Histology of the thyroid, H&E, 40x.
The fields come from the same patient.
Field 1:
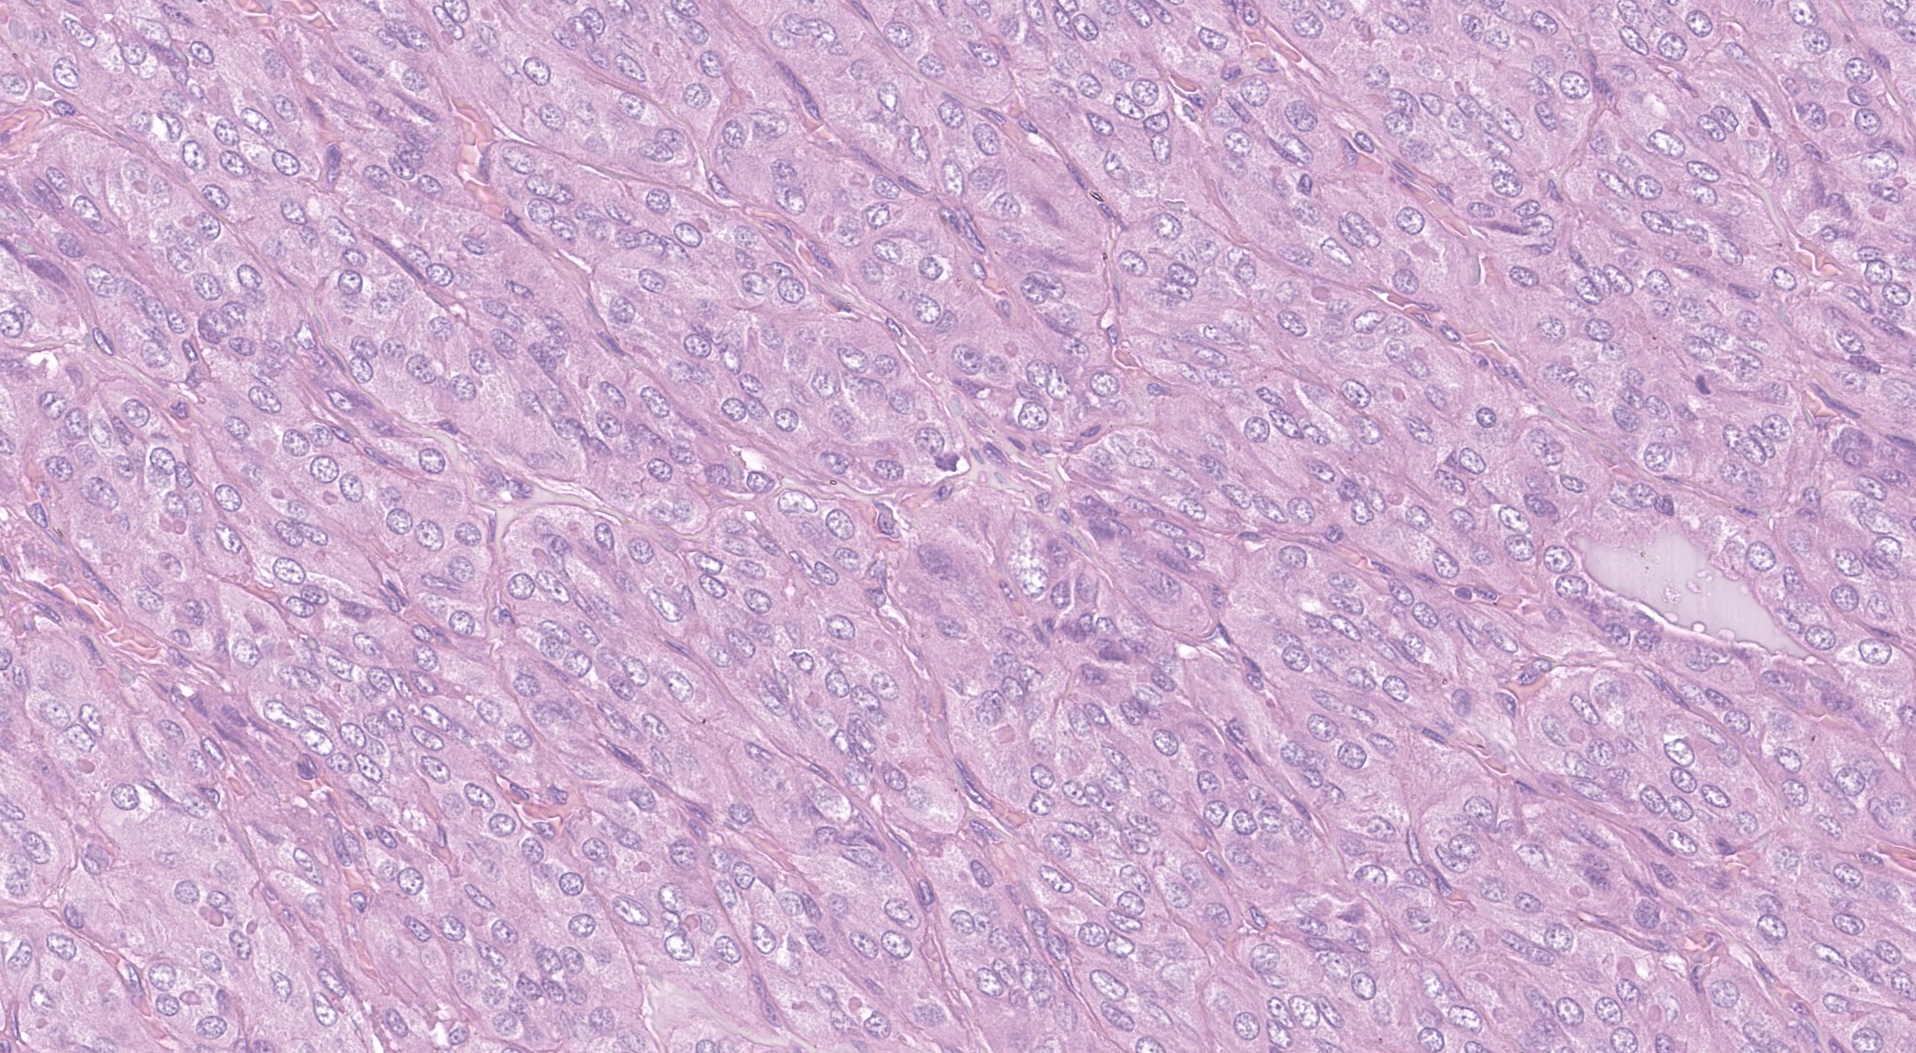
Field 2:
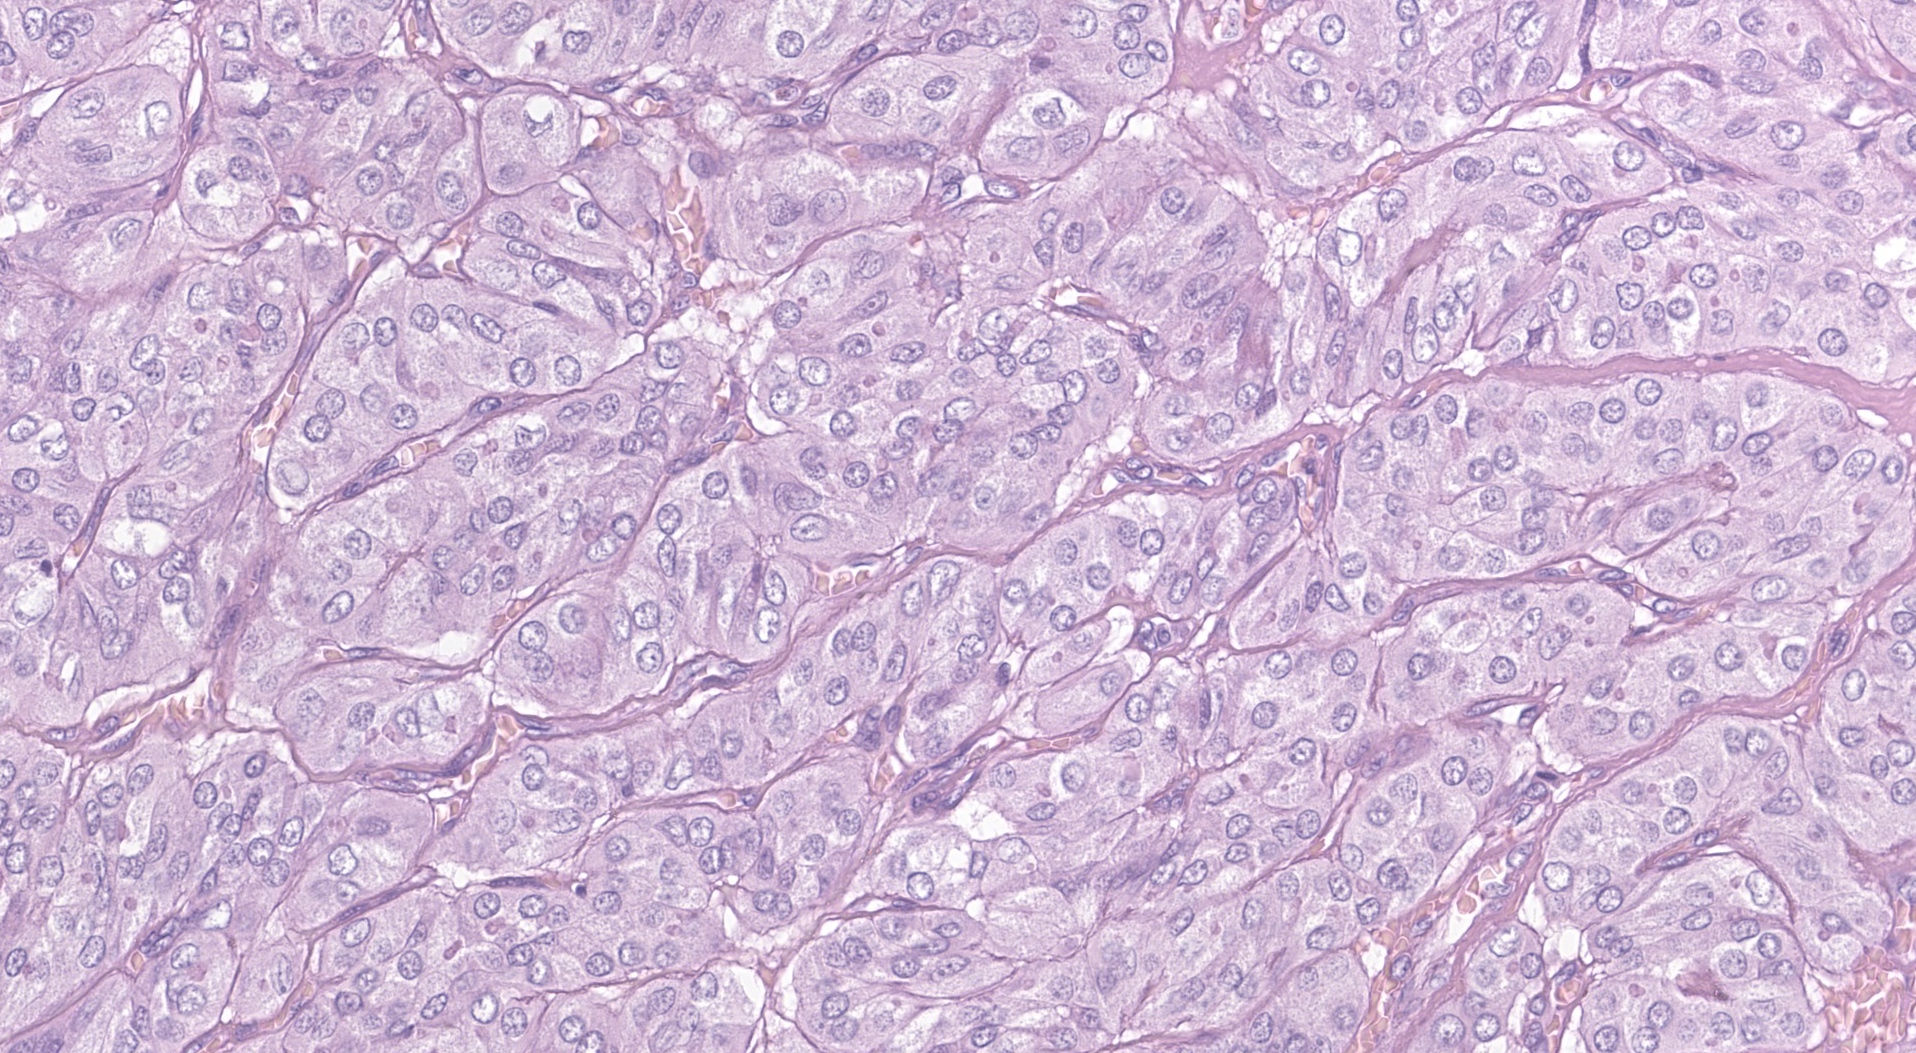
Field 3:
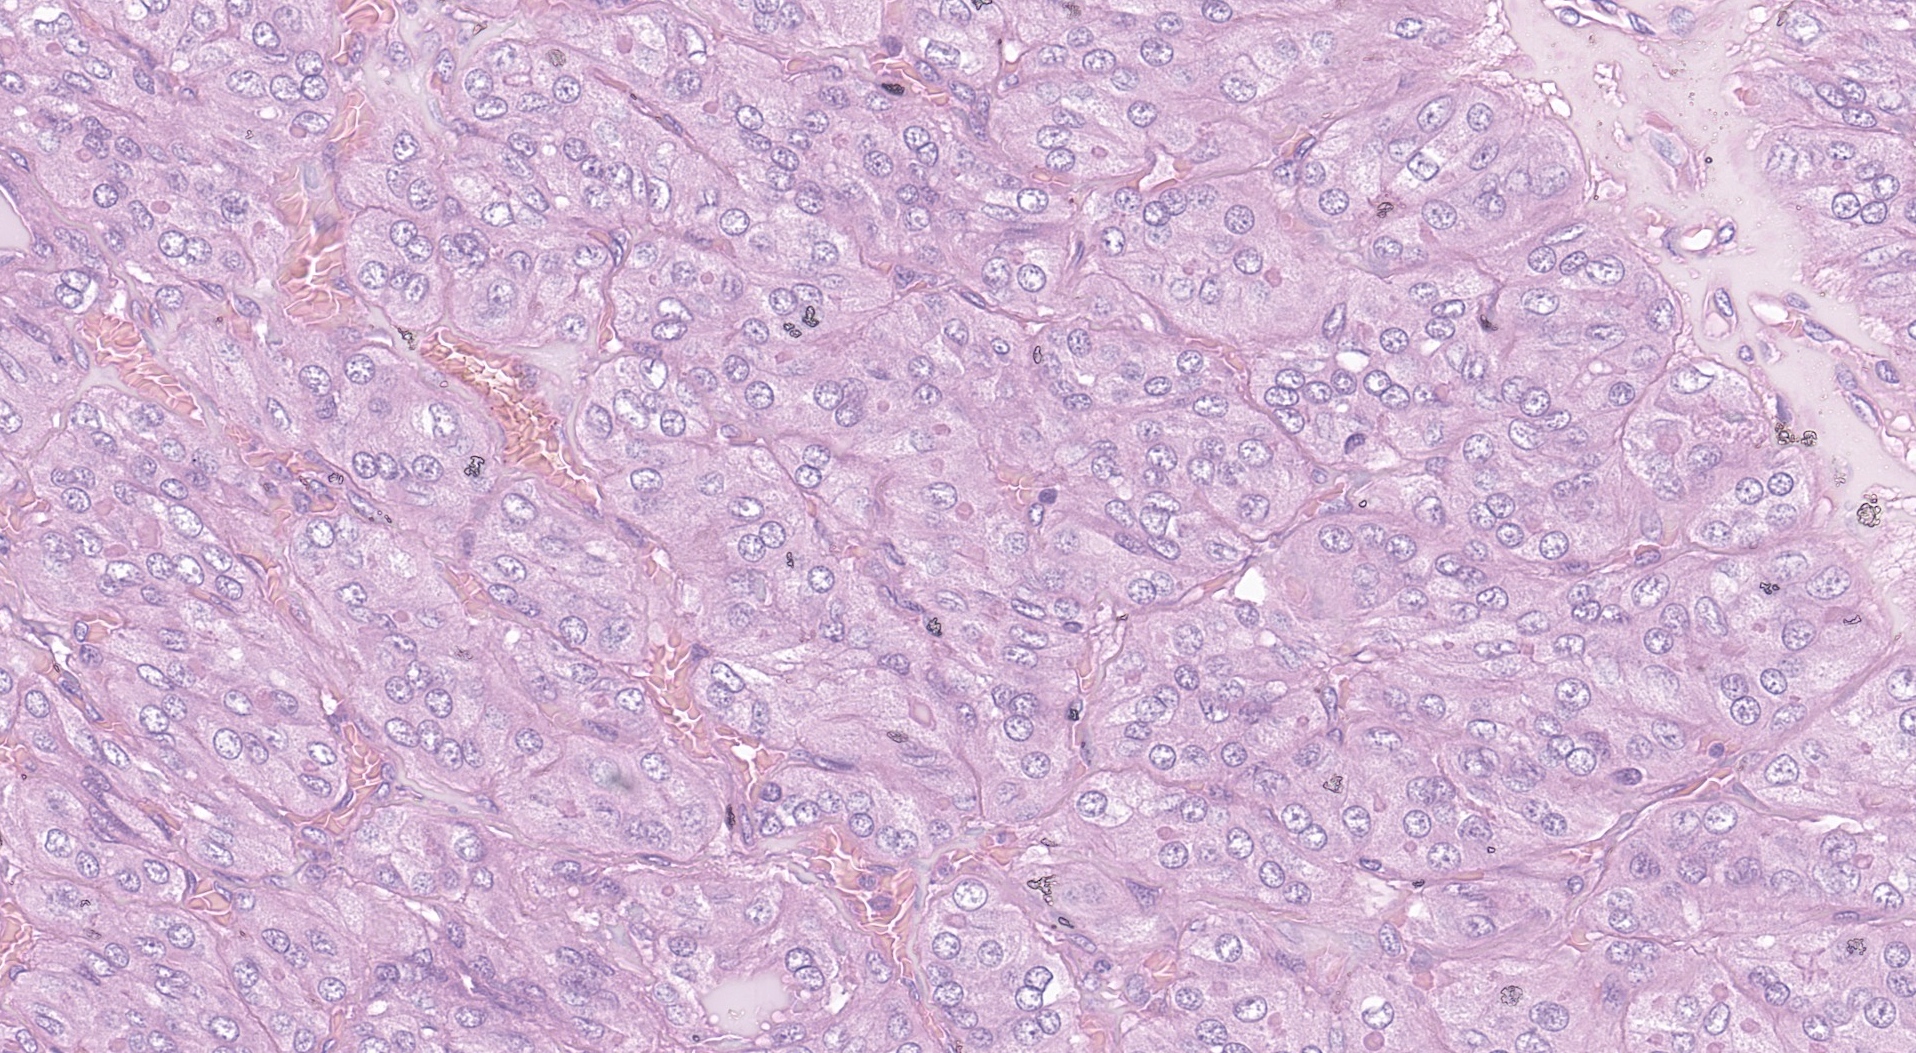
Field 1: consistent with papillary carcinoma.
Field 2: consistent with papillary carcinoma.
Field 3: consistent with papillary carcinoma.